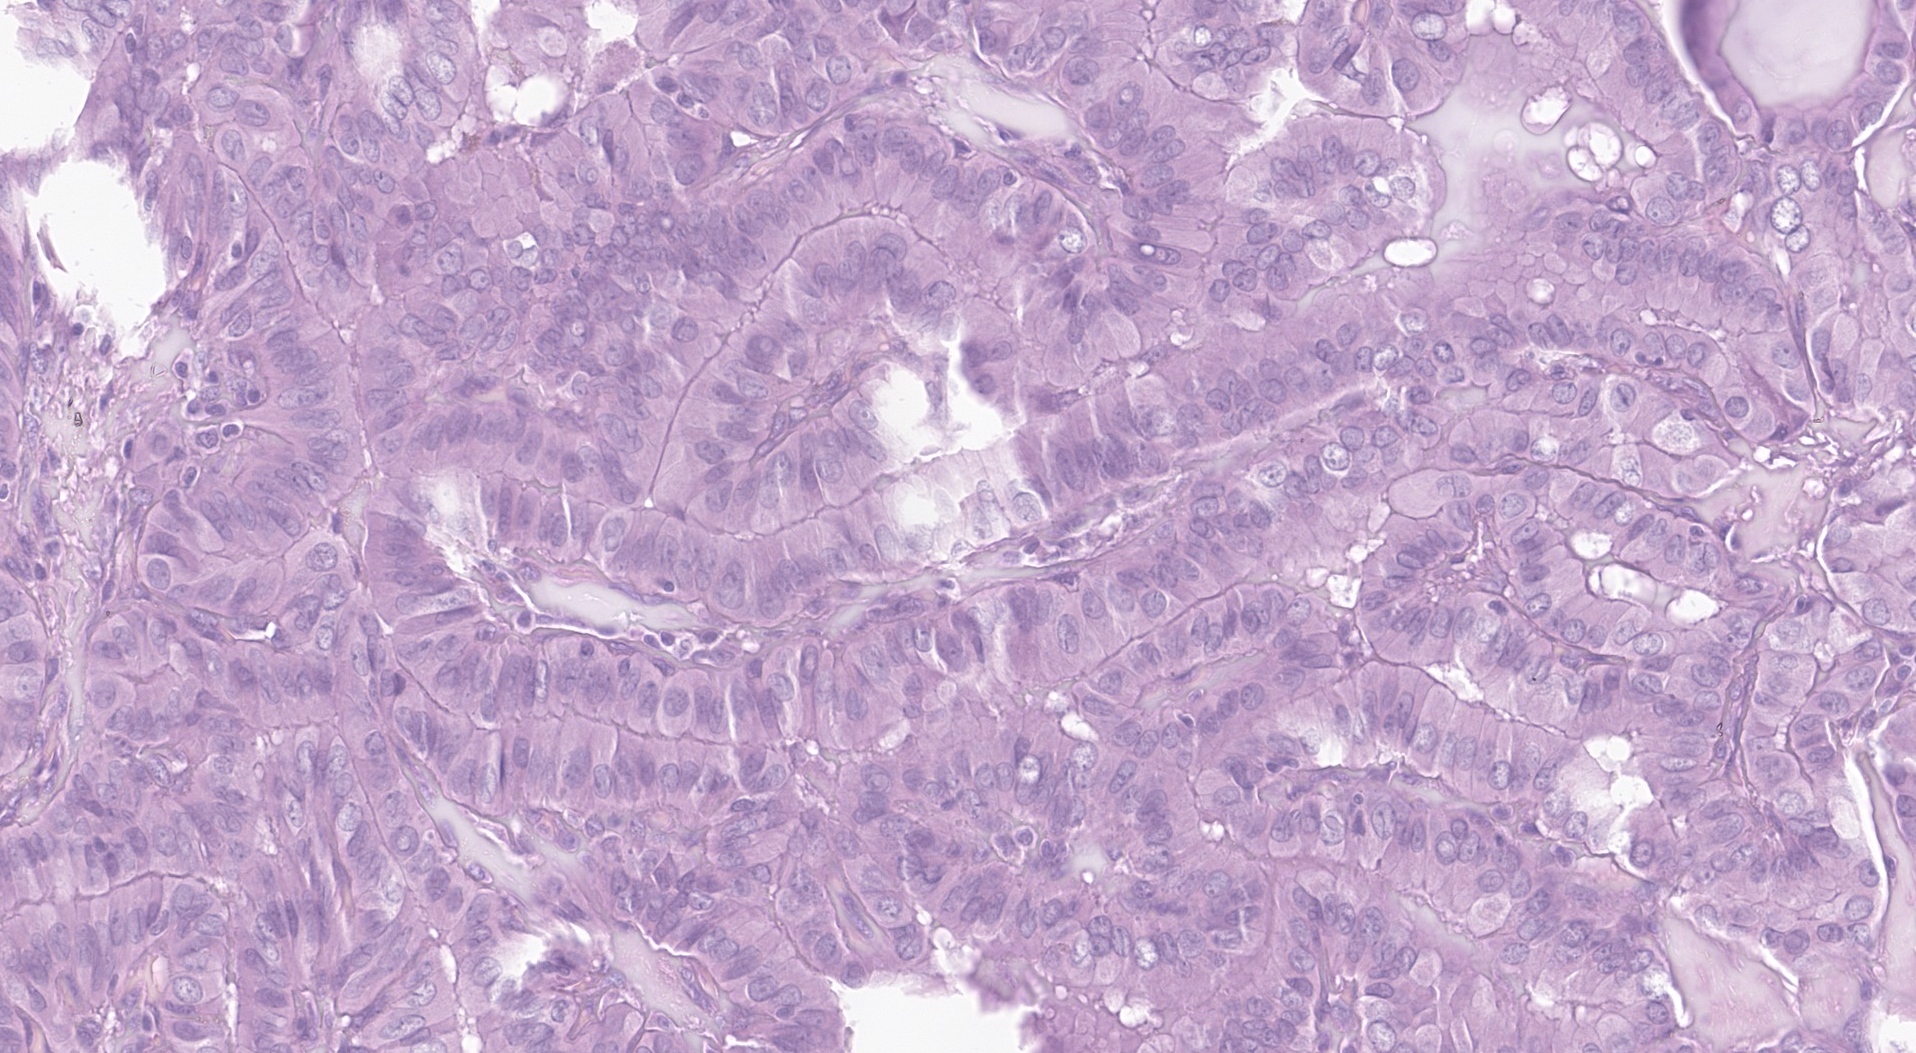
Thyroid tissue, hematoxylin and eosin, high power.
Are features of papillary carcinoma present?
Yes. The tissue shows features of papillary thyroid carcinoma.